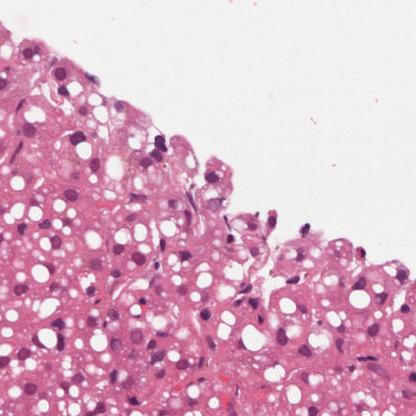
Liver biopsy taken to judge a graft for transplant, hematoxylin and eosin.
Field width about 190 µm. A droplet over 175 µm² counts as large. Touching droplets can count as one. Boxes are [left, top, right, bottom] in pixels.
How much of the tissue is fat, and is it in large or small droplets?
About 10%.
Only small droplets, about 110 in all.